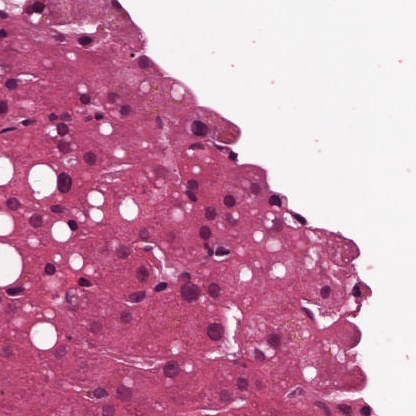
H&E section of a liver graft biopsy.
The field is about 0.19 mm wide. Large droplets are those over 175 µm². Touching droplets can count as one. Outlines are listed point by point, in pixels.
Steatosis: about 6% of the tissue area
Pattern: mostly small droplets by area
Droplets: 1 large droplet (about 0.7% of the tissue) and about 50 small droplets
Large droplet:
32,167 25,175 25,183 29,191 38,197 48,197 53,194 55,190 55,177 52,171 42,165